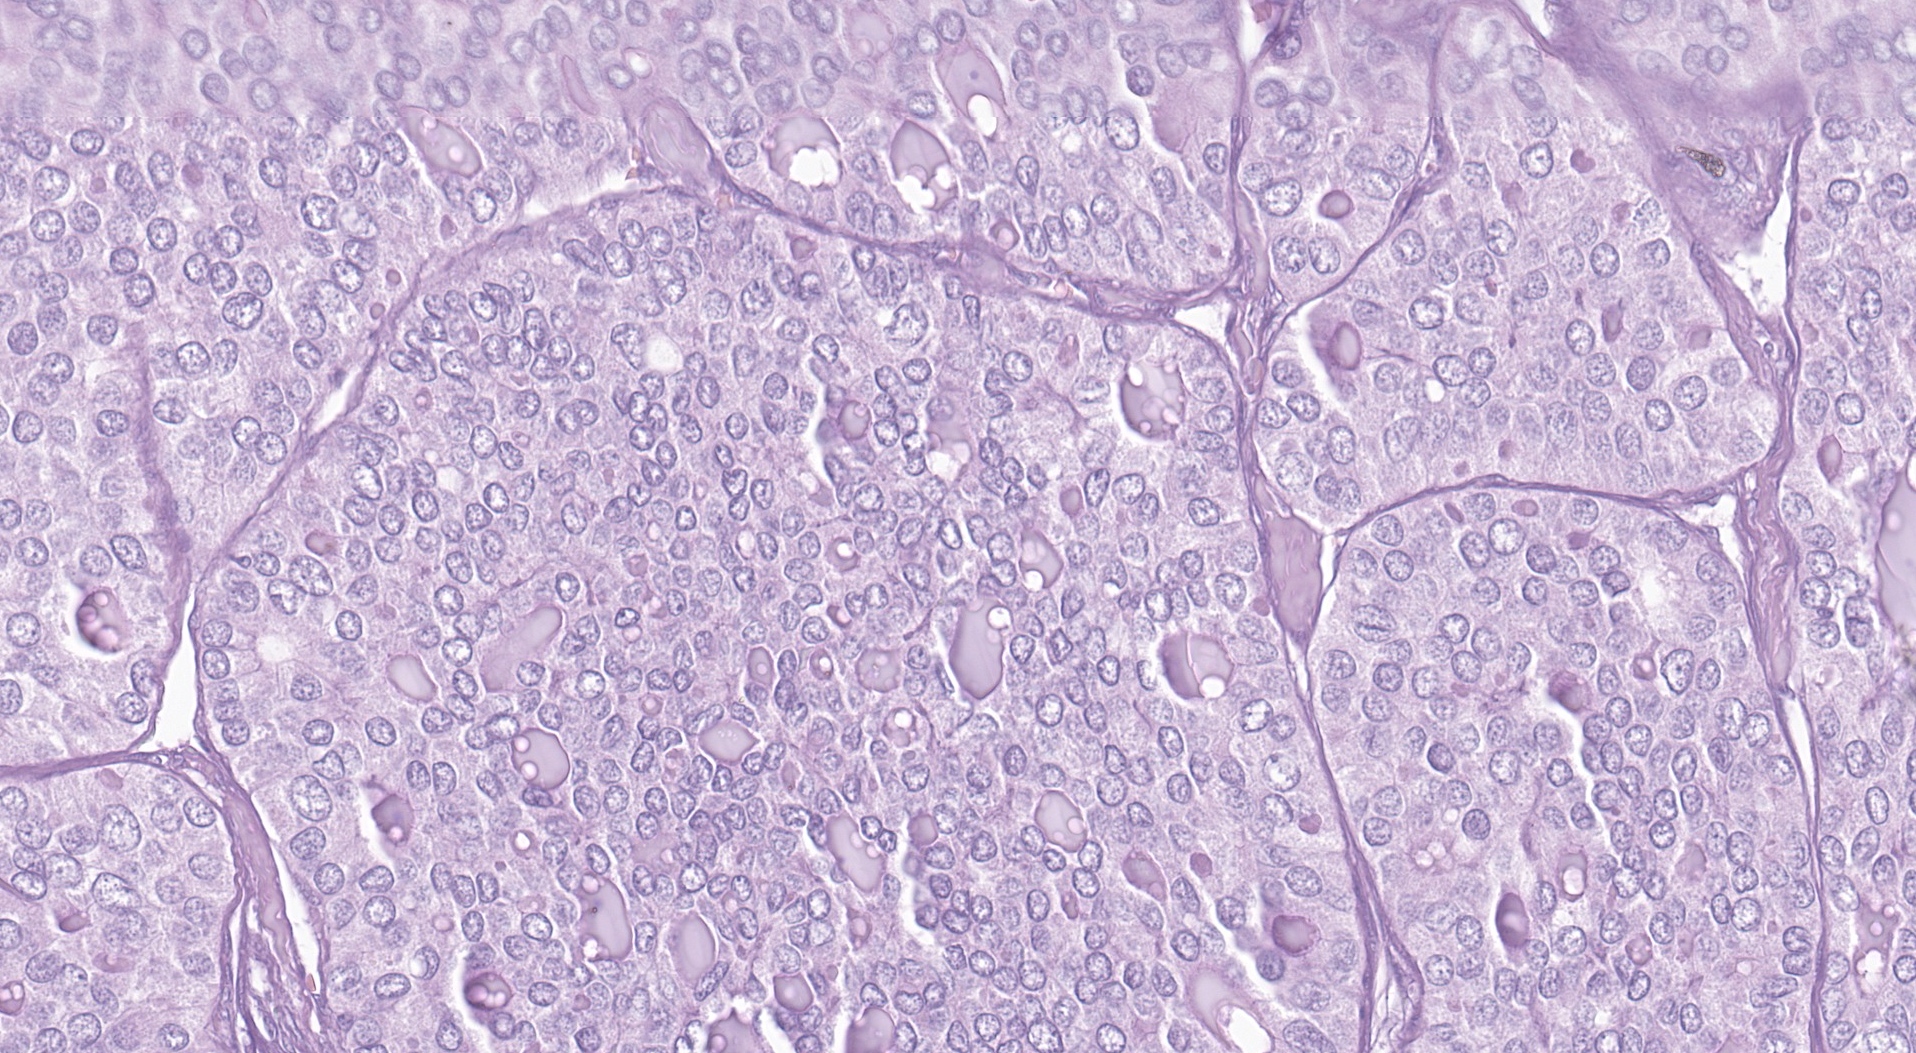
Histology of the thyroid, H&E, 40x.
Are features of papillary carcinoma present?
Yes. The appearance is that of papillary thyroid carcinoma.